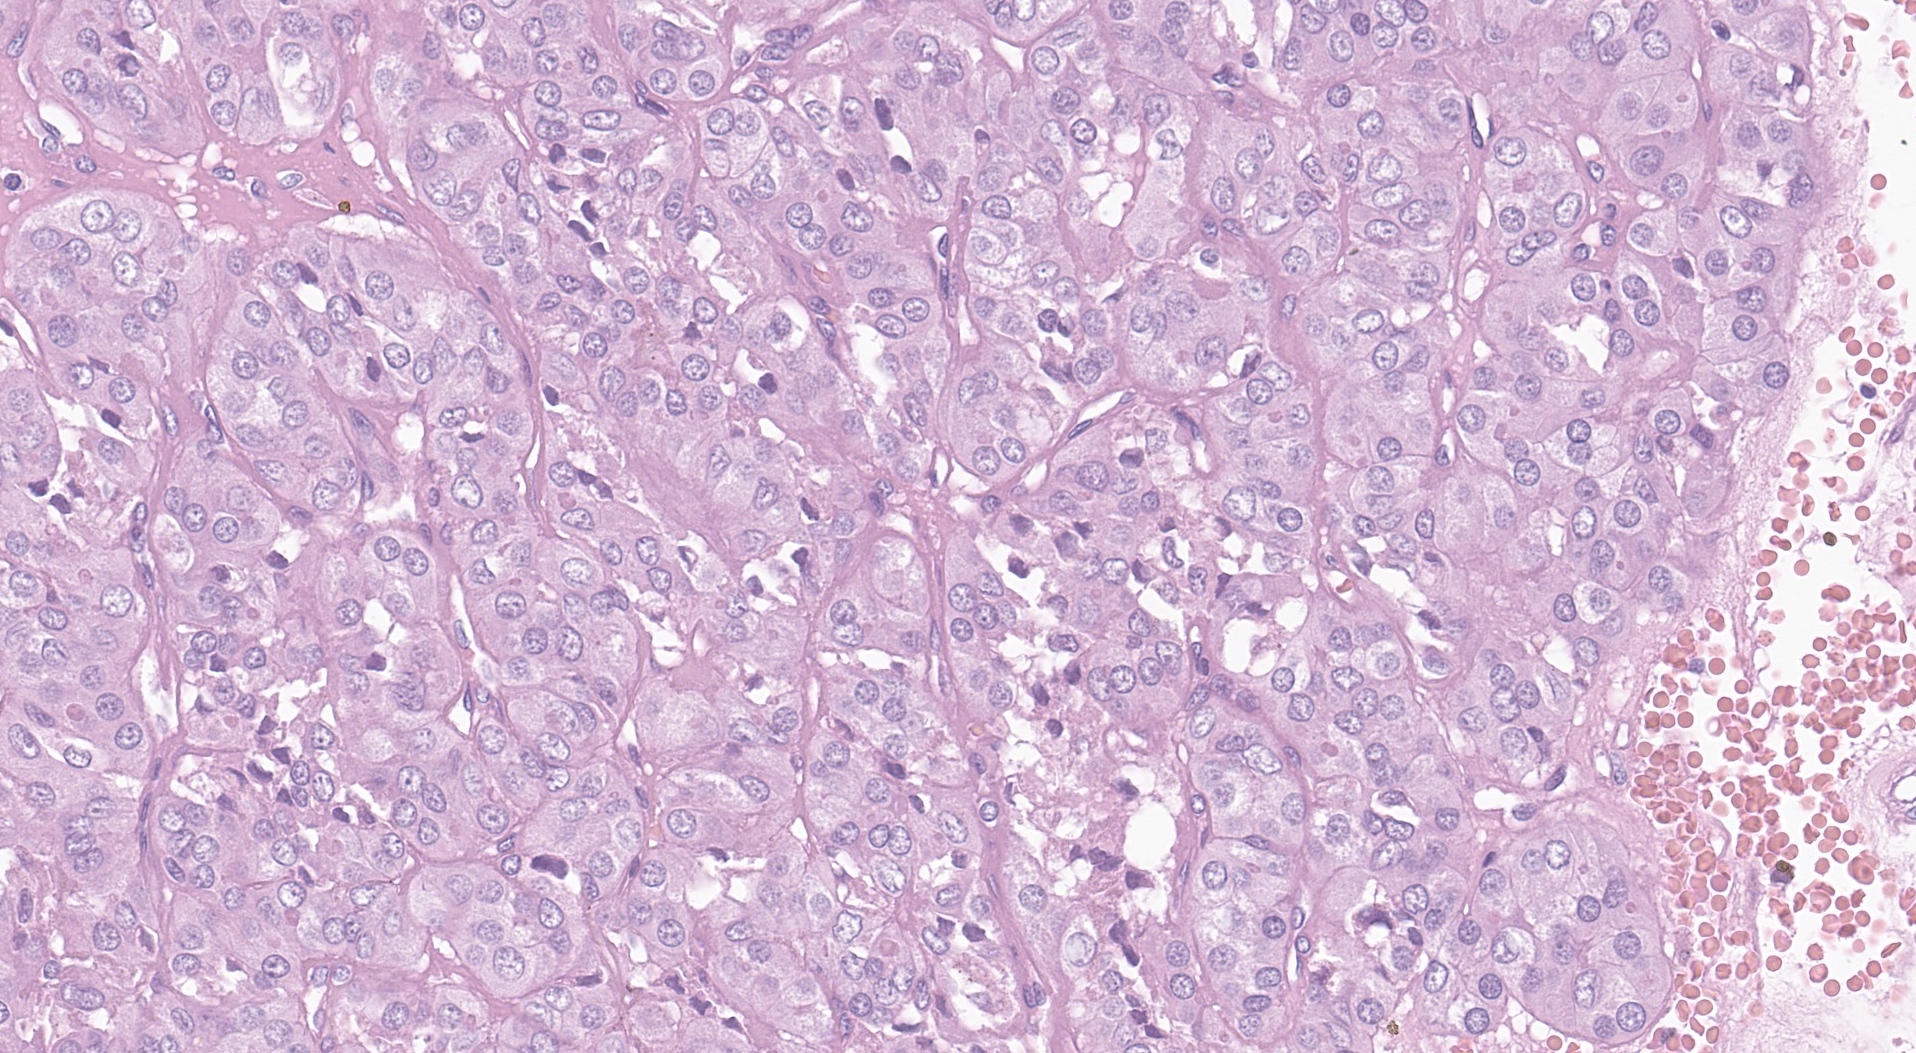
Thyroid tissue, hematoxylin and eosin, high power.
The tissue shows features of papillary thyroid carcinoma.